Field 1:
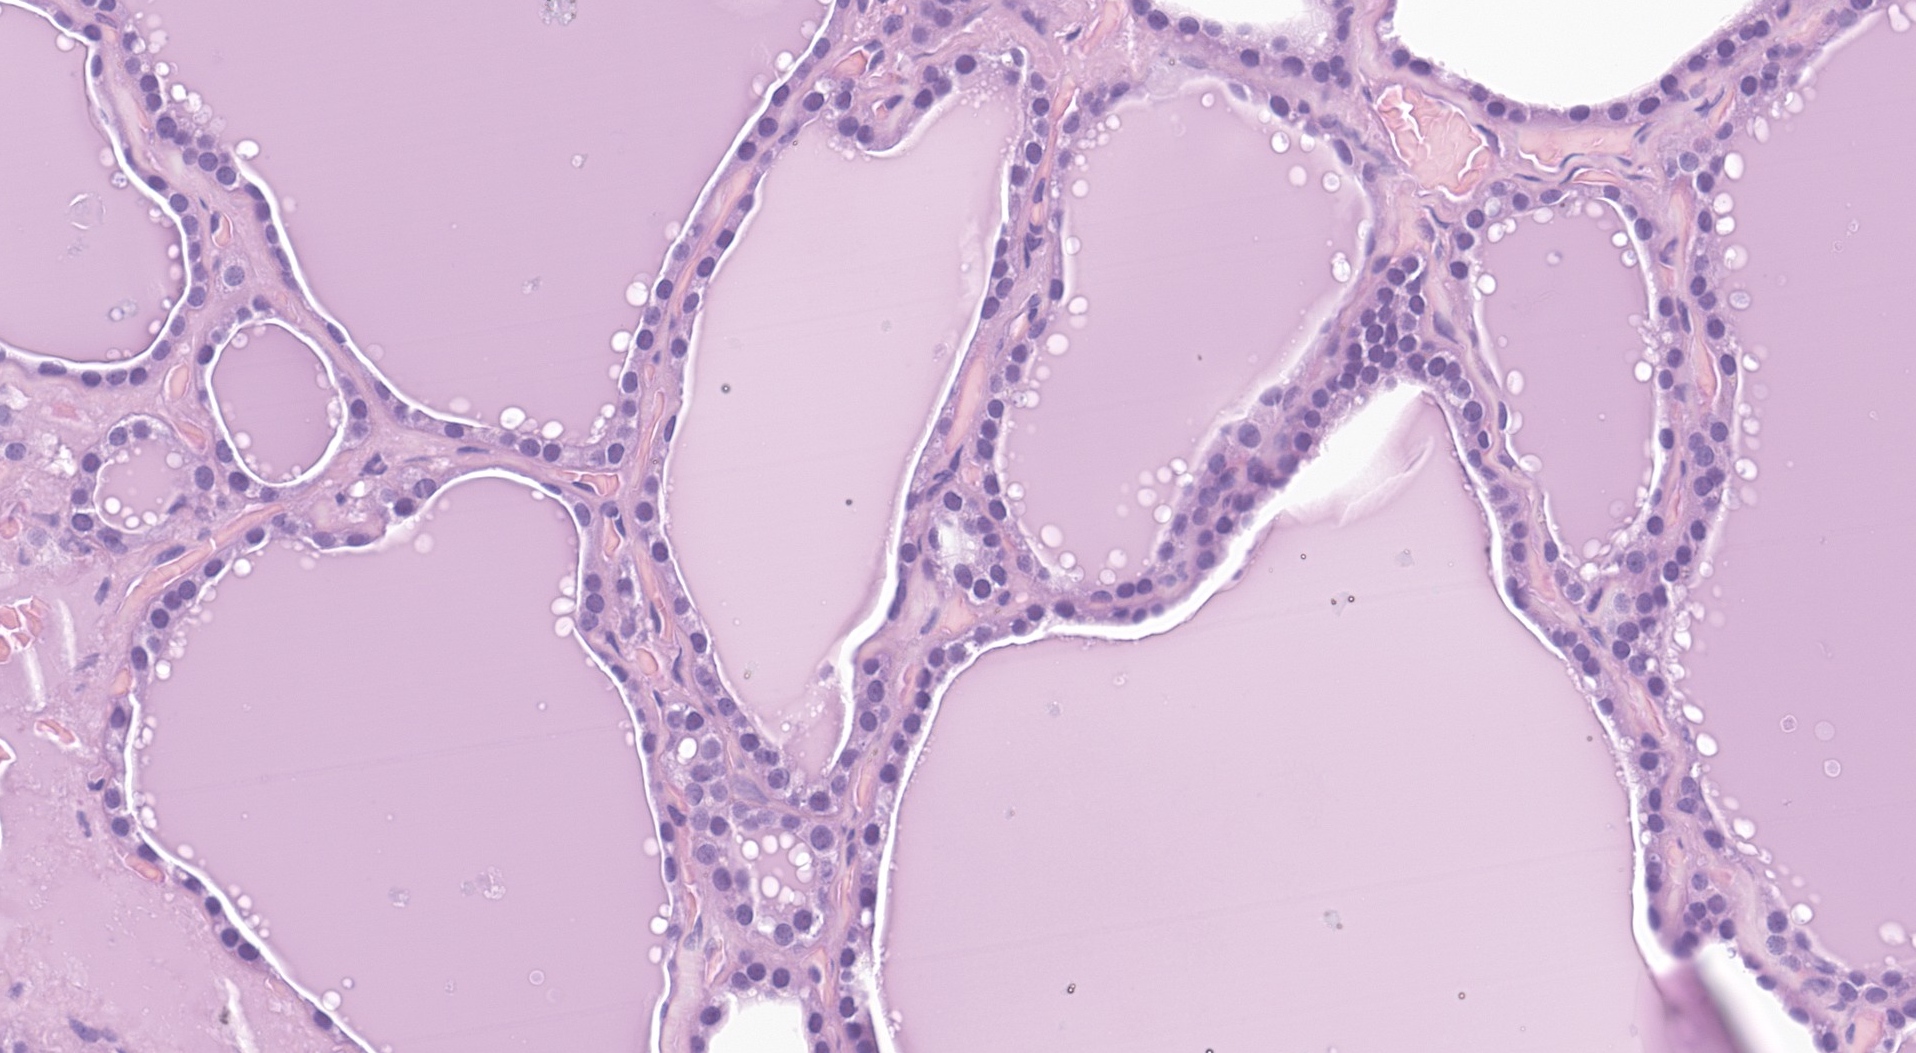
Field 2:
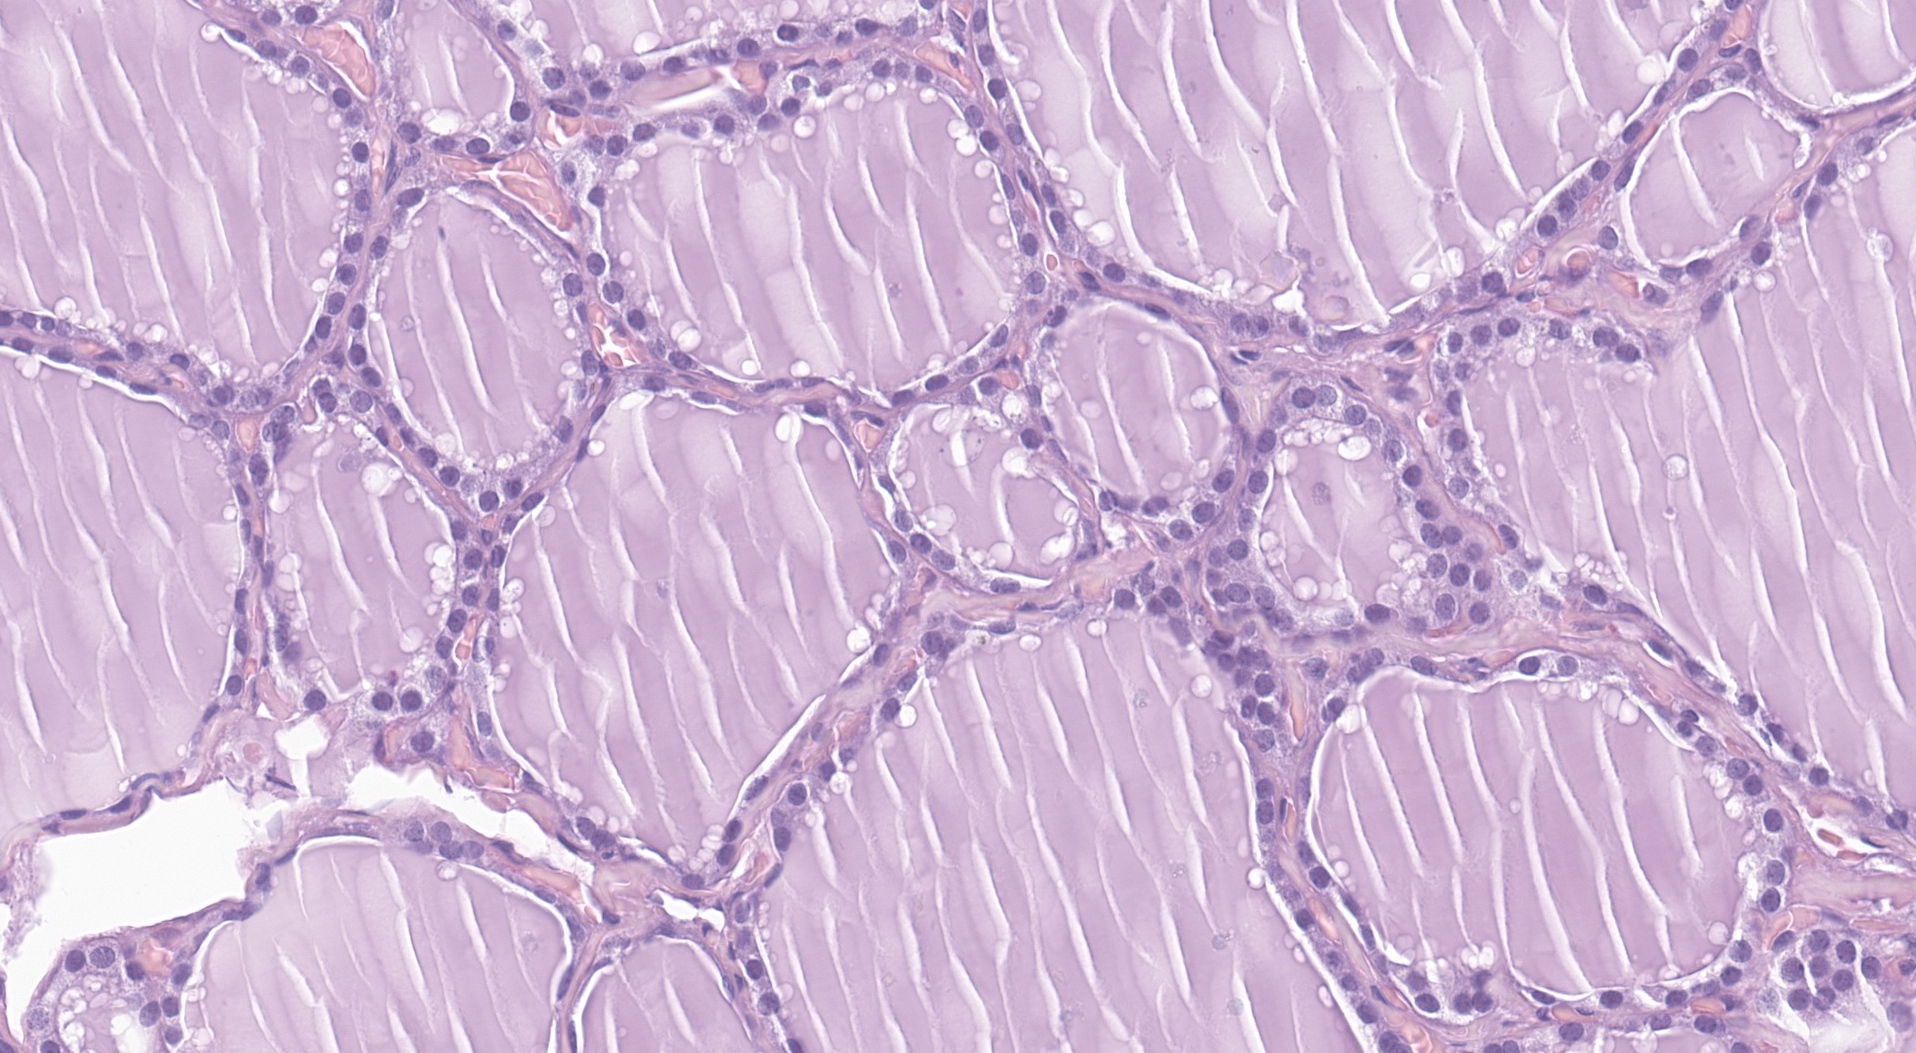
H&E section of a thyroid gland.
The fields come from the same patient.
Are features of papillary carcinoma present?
No. Features of papillary thyroid carcinoma are not seen.